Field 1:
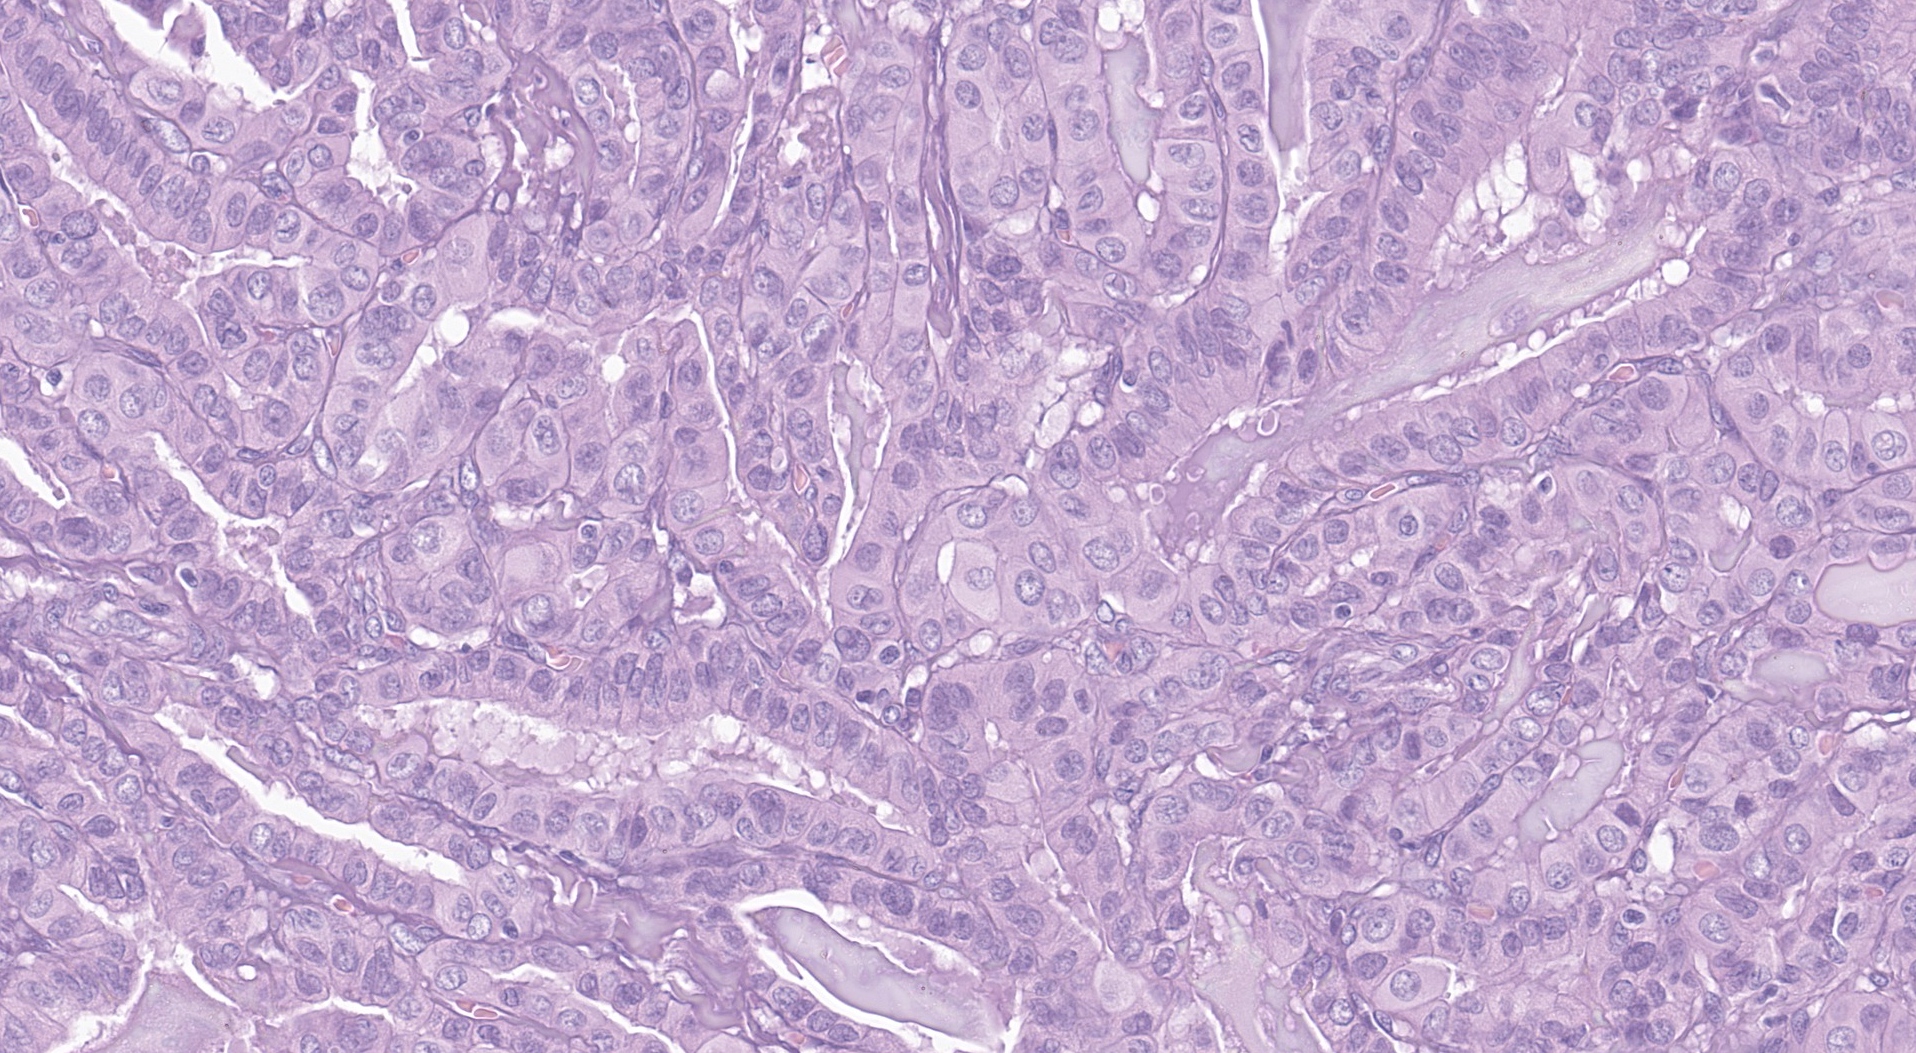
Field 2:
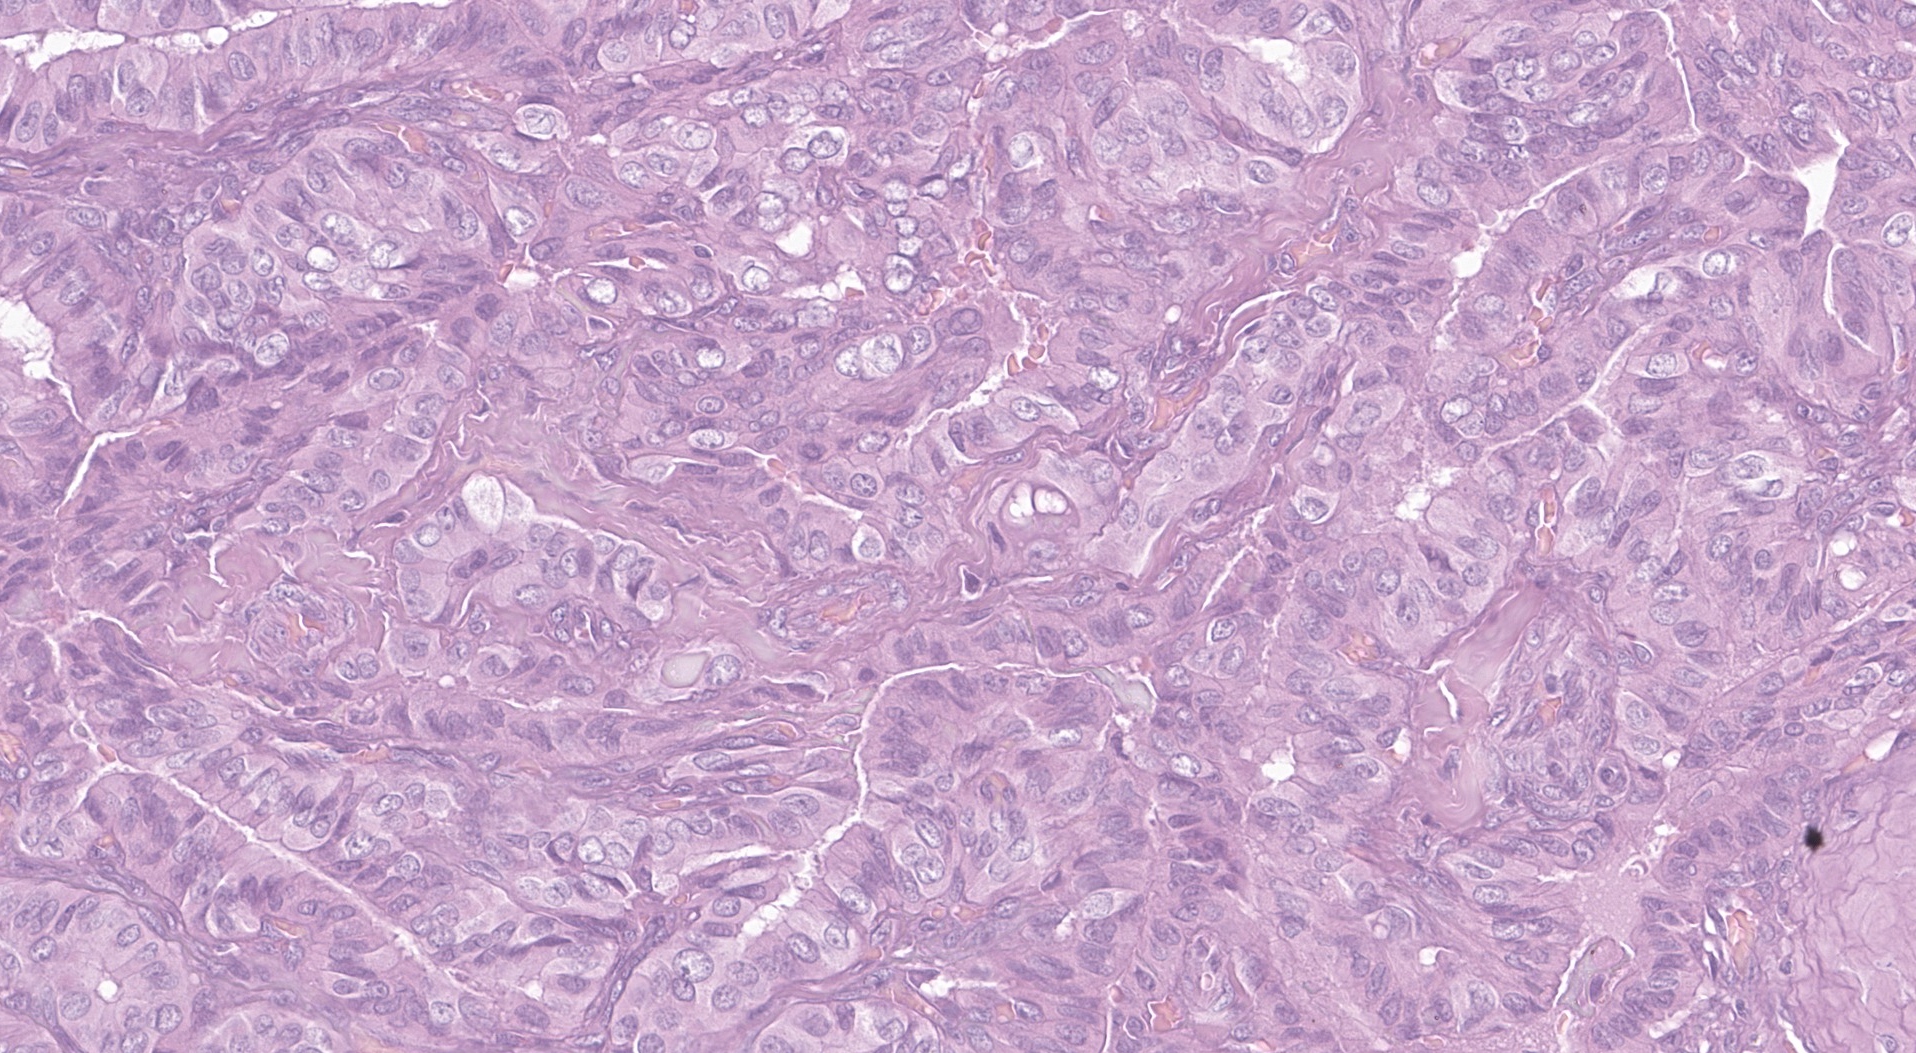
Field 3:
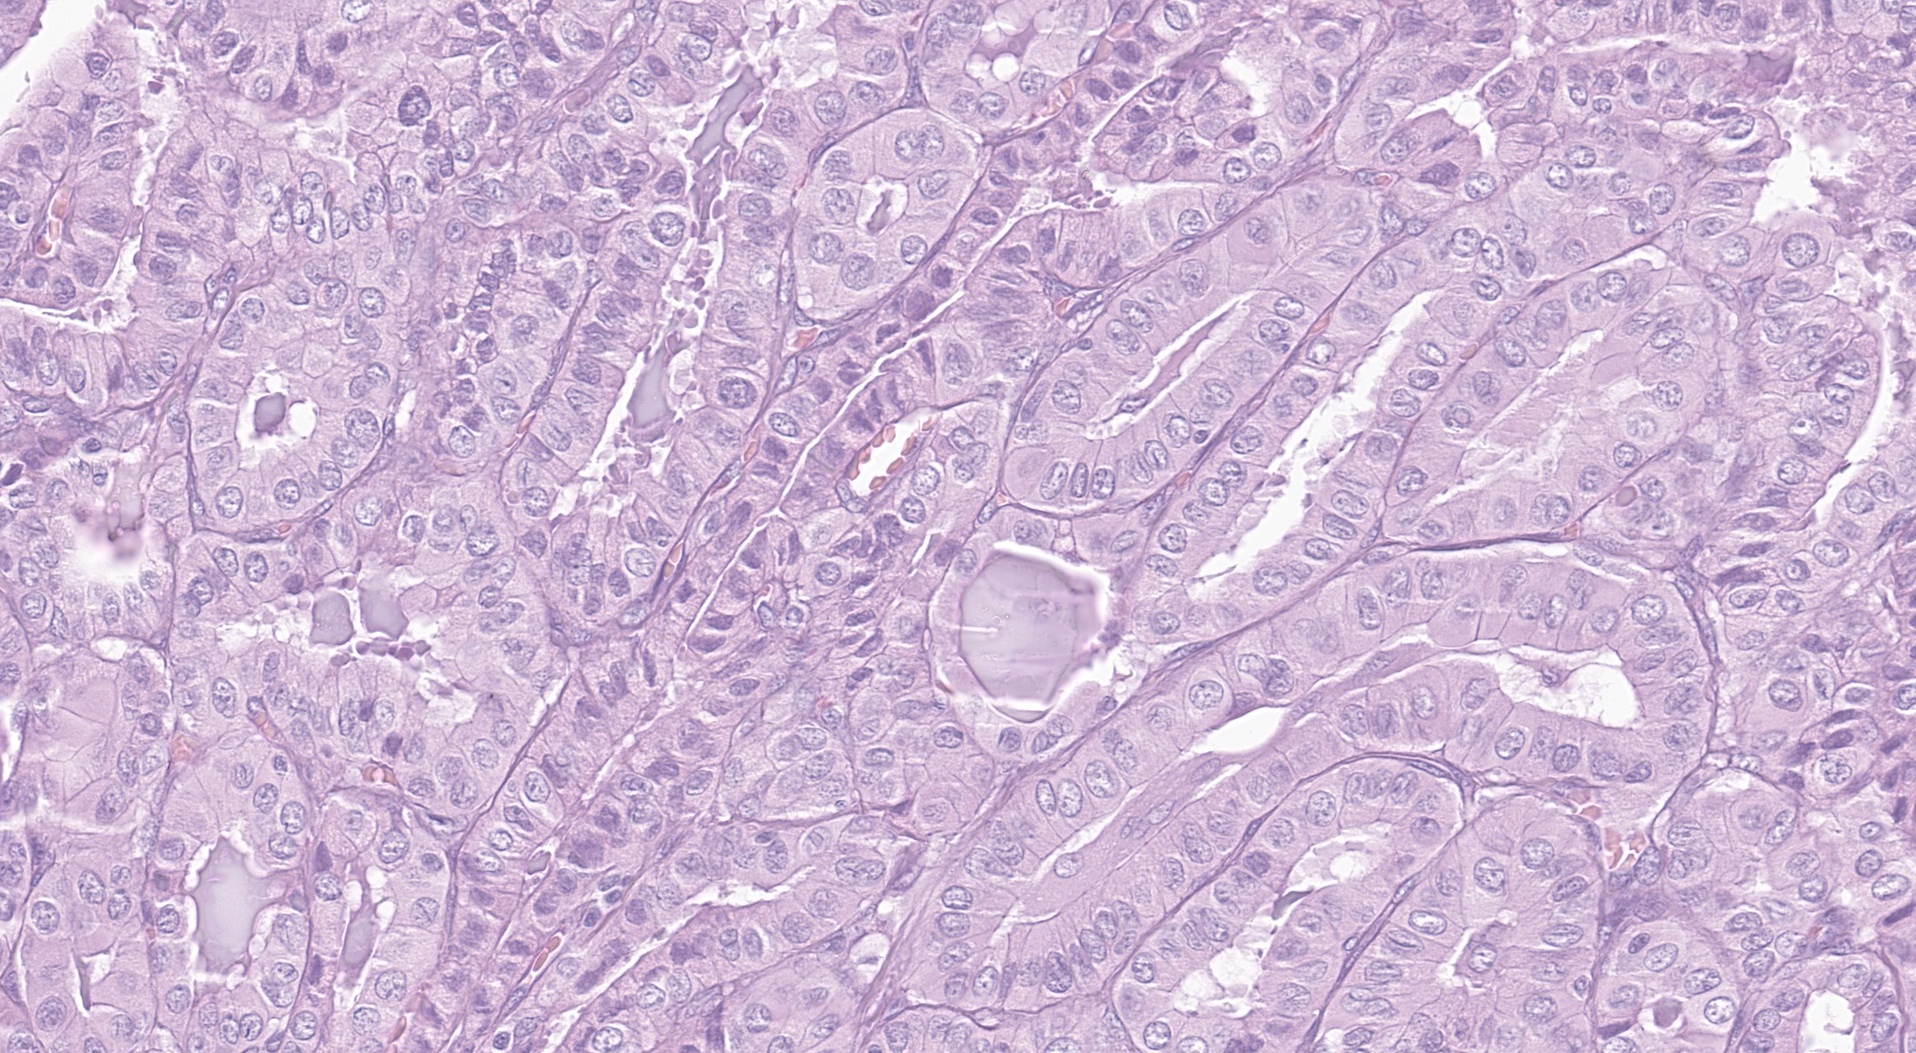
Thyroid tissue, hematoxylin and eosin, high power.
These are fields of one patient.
The findings are consistent with papillary carcinoma of the thyroid.